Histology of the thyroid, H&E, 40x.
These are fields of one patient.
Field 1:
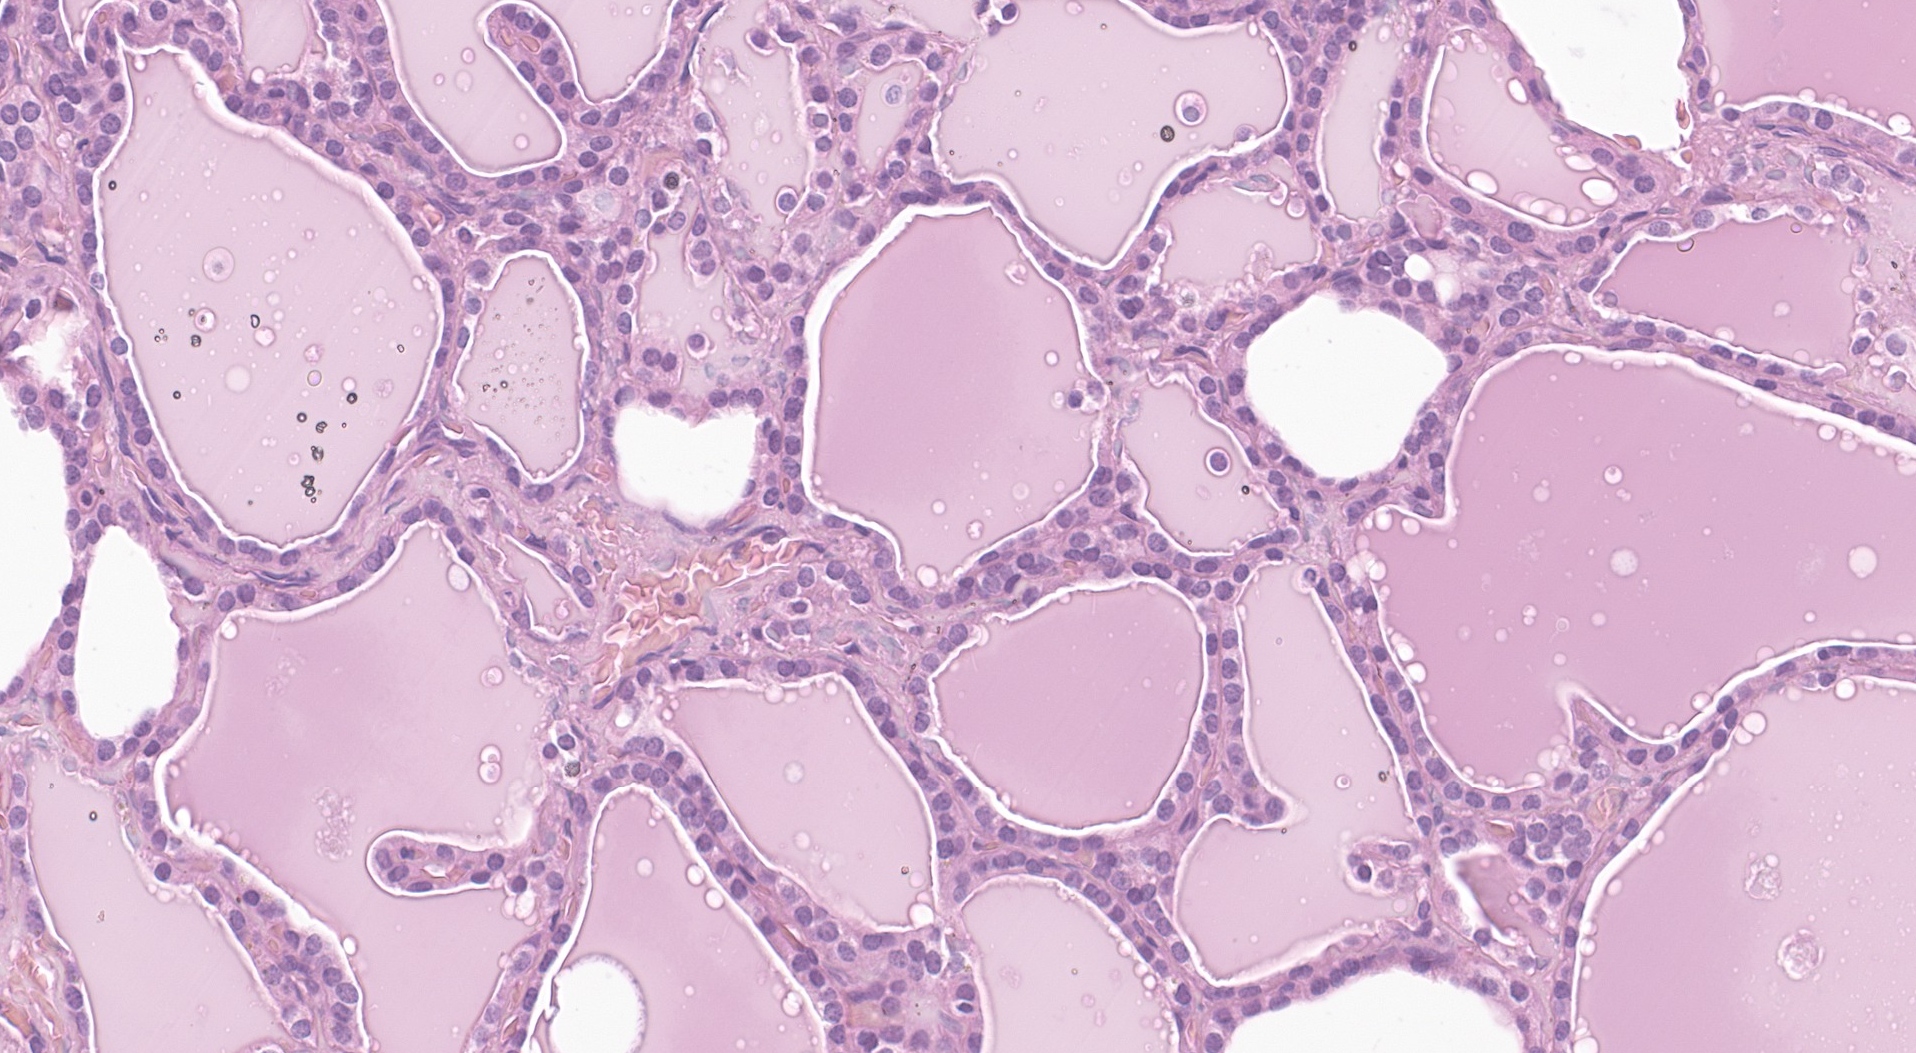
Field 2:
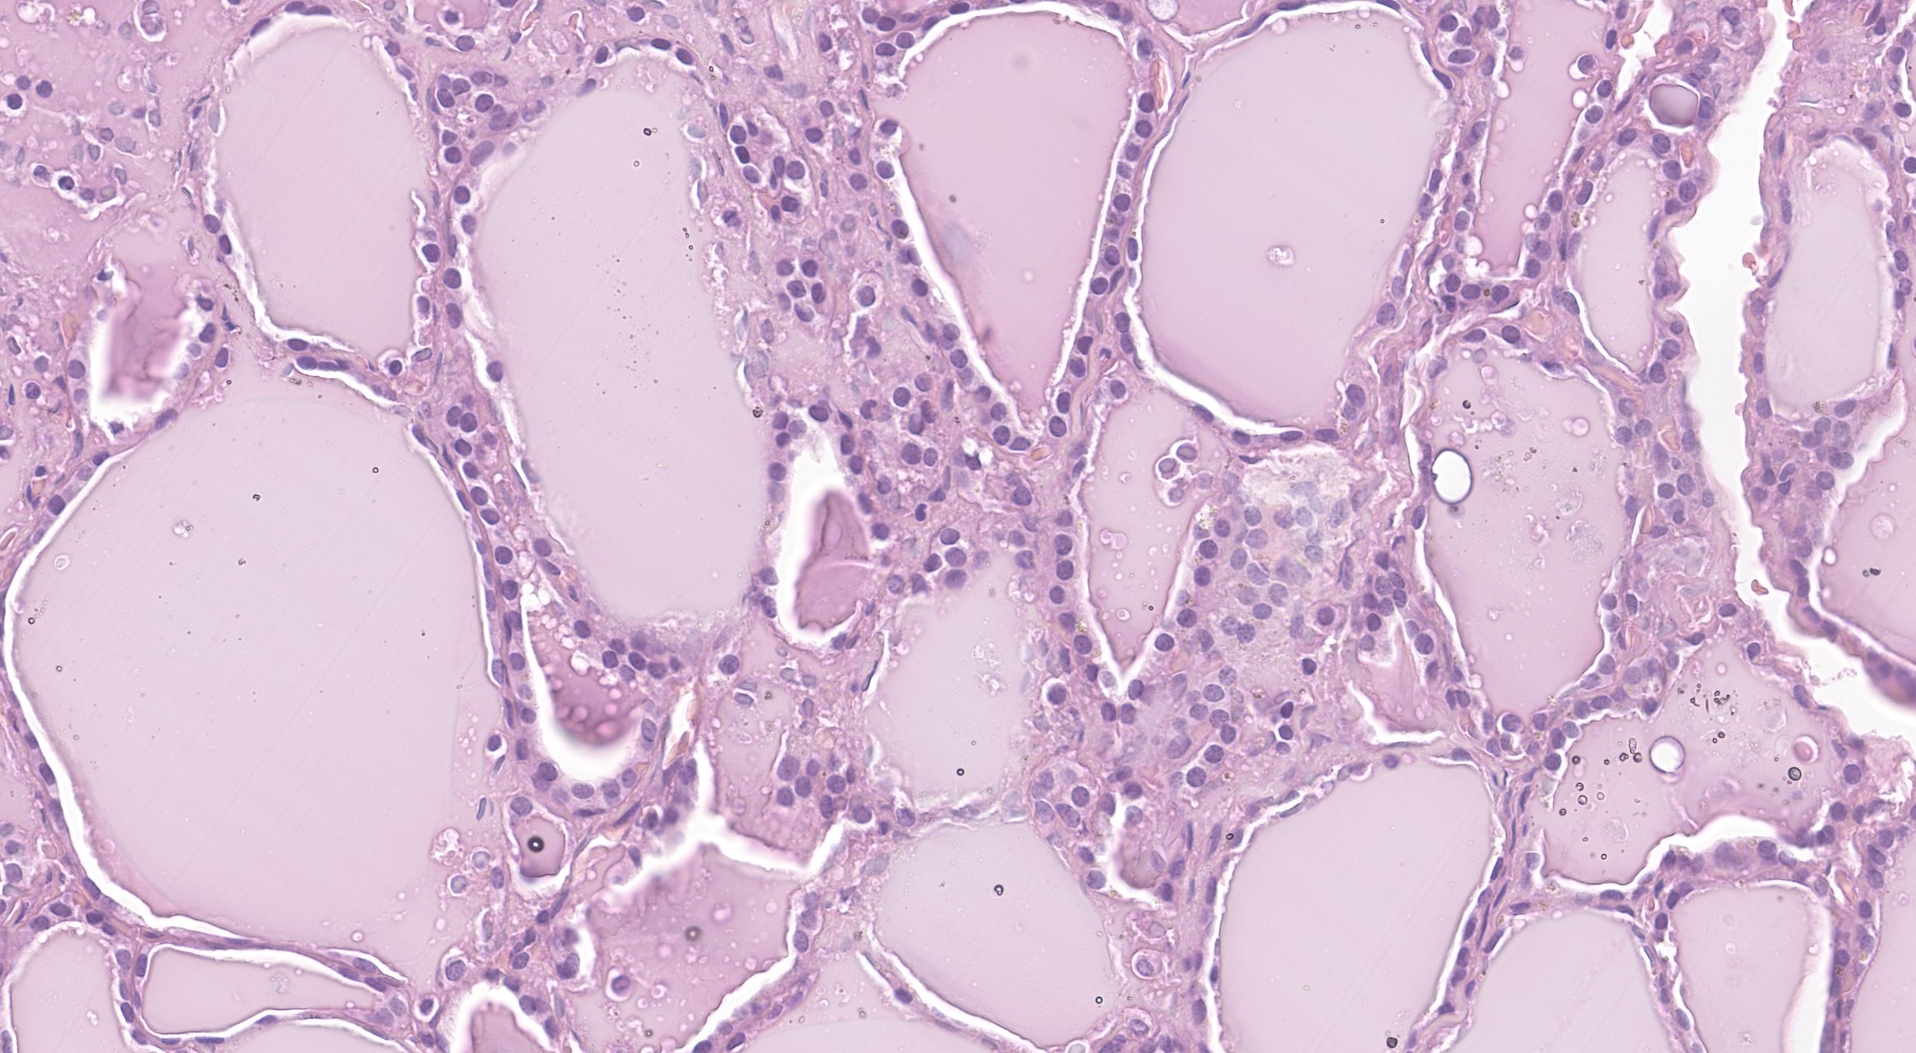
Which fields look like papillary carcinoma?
None of them.